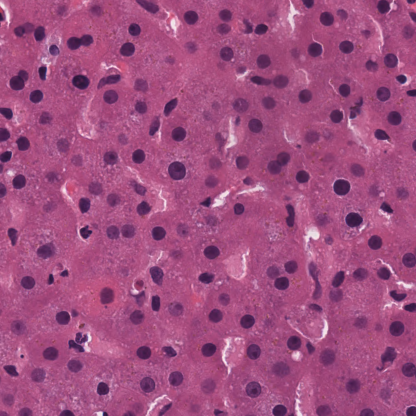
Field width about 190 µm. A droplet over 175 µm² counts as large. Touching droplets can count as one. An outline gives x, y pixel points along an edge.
Liver biopsy taken to judge a graft for transplant, hematoxylin and eosin.
Fat droplets take up under 0.5% of the tissue in this field, only small droplets, 2 in all.